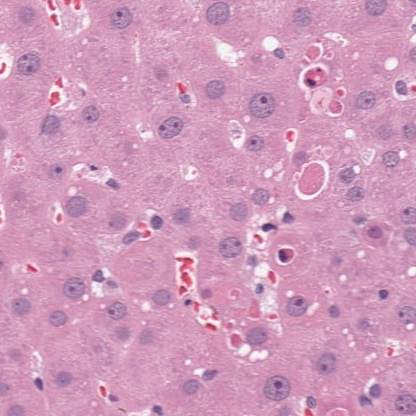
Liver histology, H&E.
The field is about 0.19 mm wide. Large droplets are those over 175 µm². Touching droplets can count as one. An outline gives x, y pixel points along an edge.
Steatosis: about 1.1% of the tissue area
Pattern: only small droplets
Droplets: about 45 small fat droplets